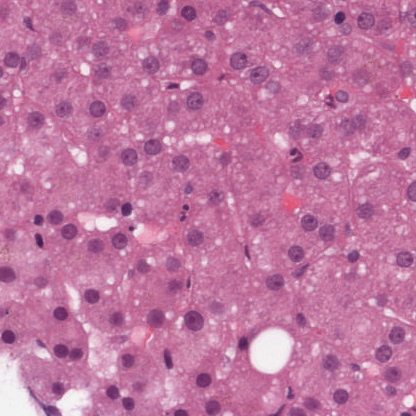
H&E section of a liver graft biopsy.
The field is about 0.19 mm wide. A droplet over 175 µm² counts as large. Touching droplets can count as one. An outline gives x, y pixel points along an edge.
Steatosis: about 1.4% of the tissue area
Pattern: mostly large droplets by area
Droplets: 1 large fat droplet (about 1% of the tissue) and 12 small fat droplets
Large fat droplet:
(278, 323) (270, 322) (259, 329) (253, 343) (245, 350) (245, 361) (249, 368) (256, 373) (267, 373) (277, 370) (285, 363) (290, 354) (290, 336)